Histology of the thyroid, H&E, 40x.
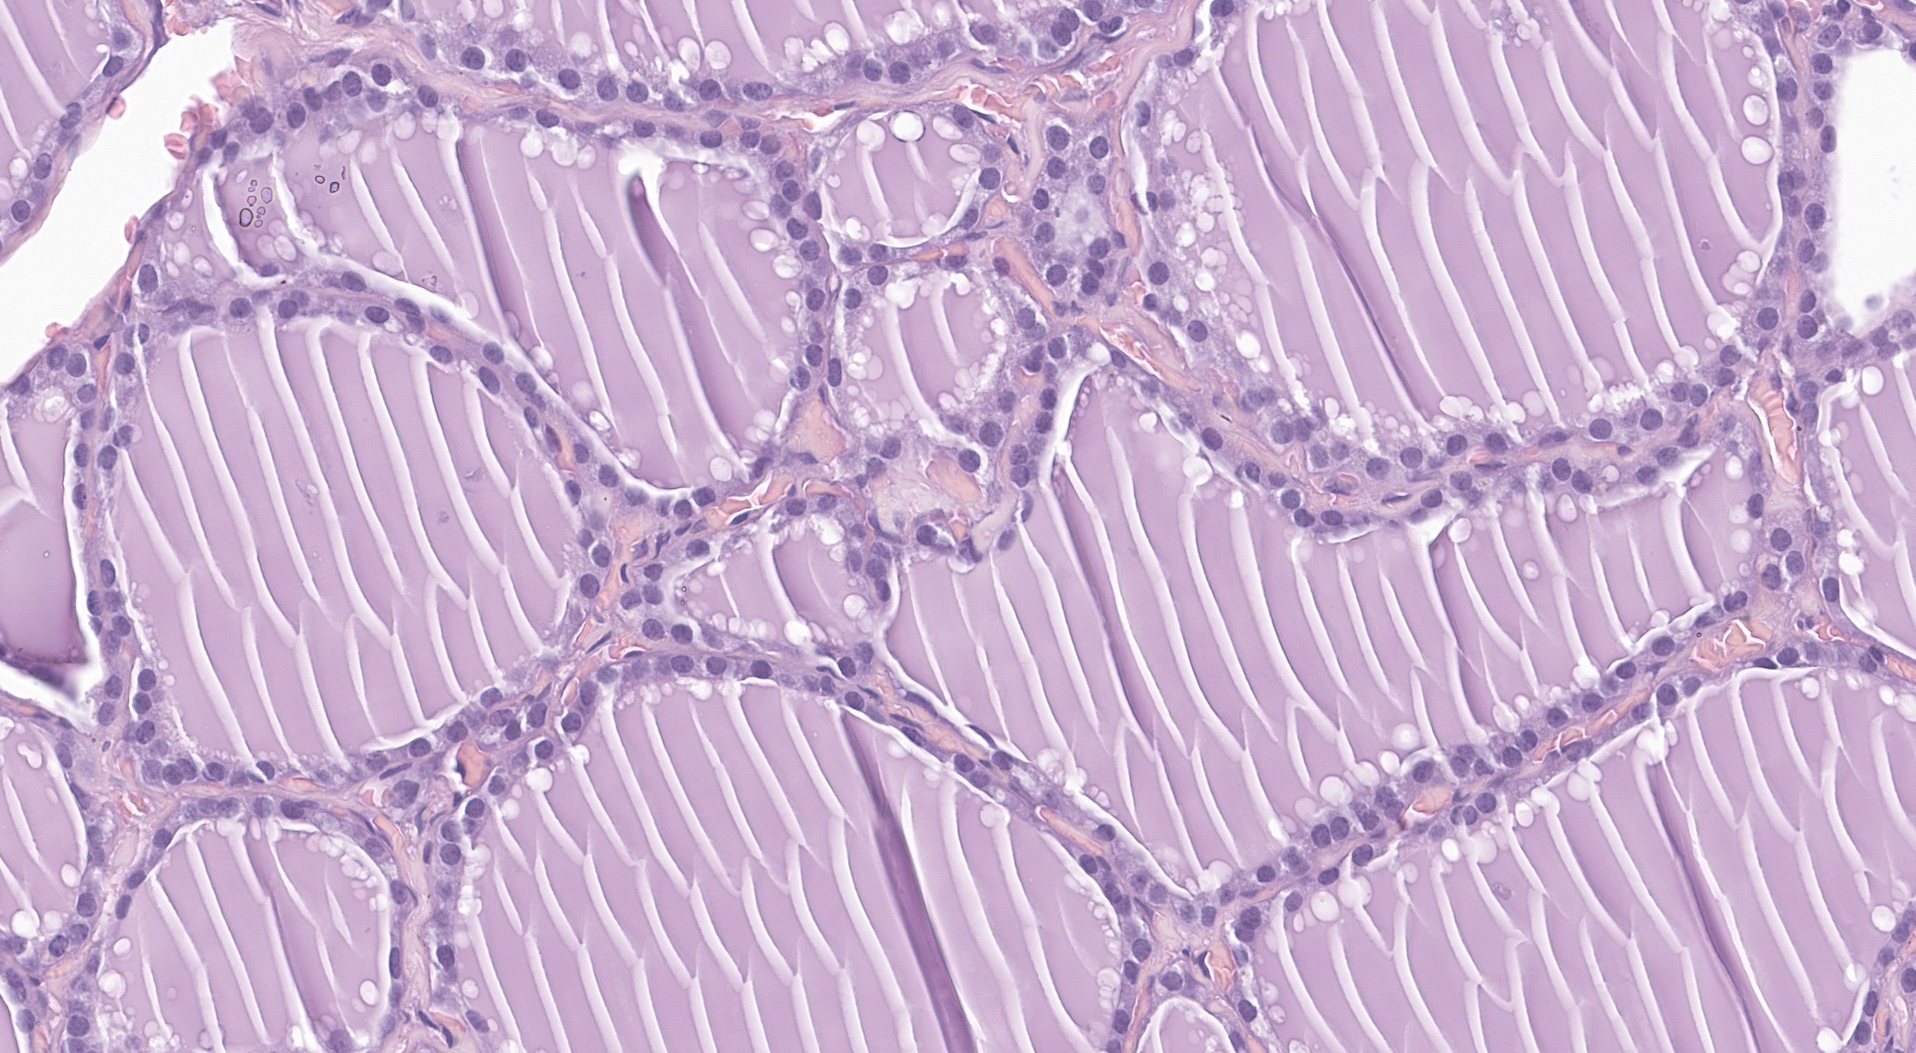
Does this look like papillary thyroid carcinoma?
No. Features of papillary thyroid carcinoma are not seen.